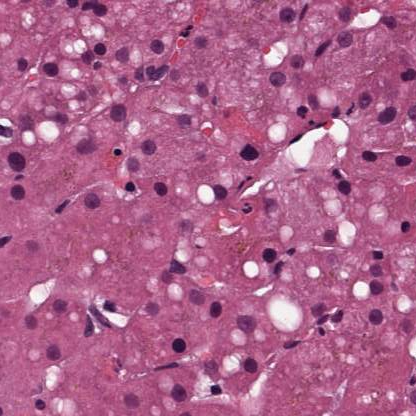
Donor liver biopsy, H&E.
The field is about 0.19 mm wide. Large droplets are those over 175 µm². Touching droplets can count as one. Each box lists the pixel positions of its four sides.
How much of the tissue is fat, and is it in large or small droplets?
About 4%.
Mostly small droplets by area: 1 large droplet (about 0.5% of the tissue) and about 60 small droplets.